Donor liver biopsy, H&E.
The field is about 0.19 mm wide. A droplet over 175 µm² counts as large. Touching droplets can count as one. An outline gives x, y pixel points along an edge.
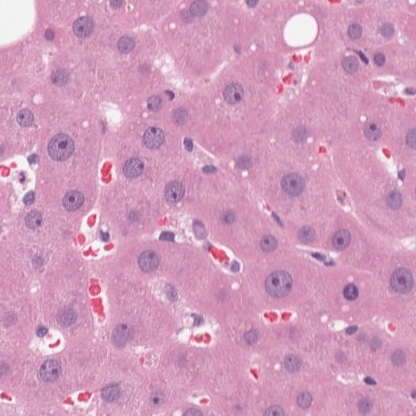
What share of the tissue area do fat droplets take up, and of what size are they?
About 1.7%.
Mostly large droplets by area: 2 large fat droplets (about 1.3% of the tissue) and about 20 small fat droplets.
The large fat droplets:
(33, 0) (0, 0) (0, 44) (19, 39) (30, 30) (35, 15)
(311, 16) (306, 14) (294, 16) (286, 23) (284, 28) (284, 36) (288, 42) (294, 45) (309, 44) (317, 38) (319, 32) (318, 25)